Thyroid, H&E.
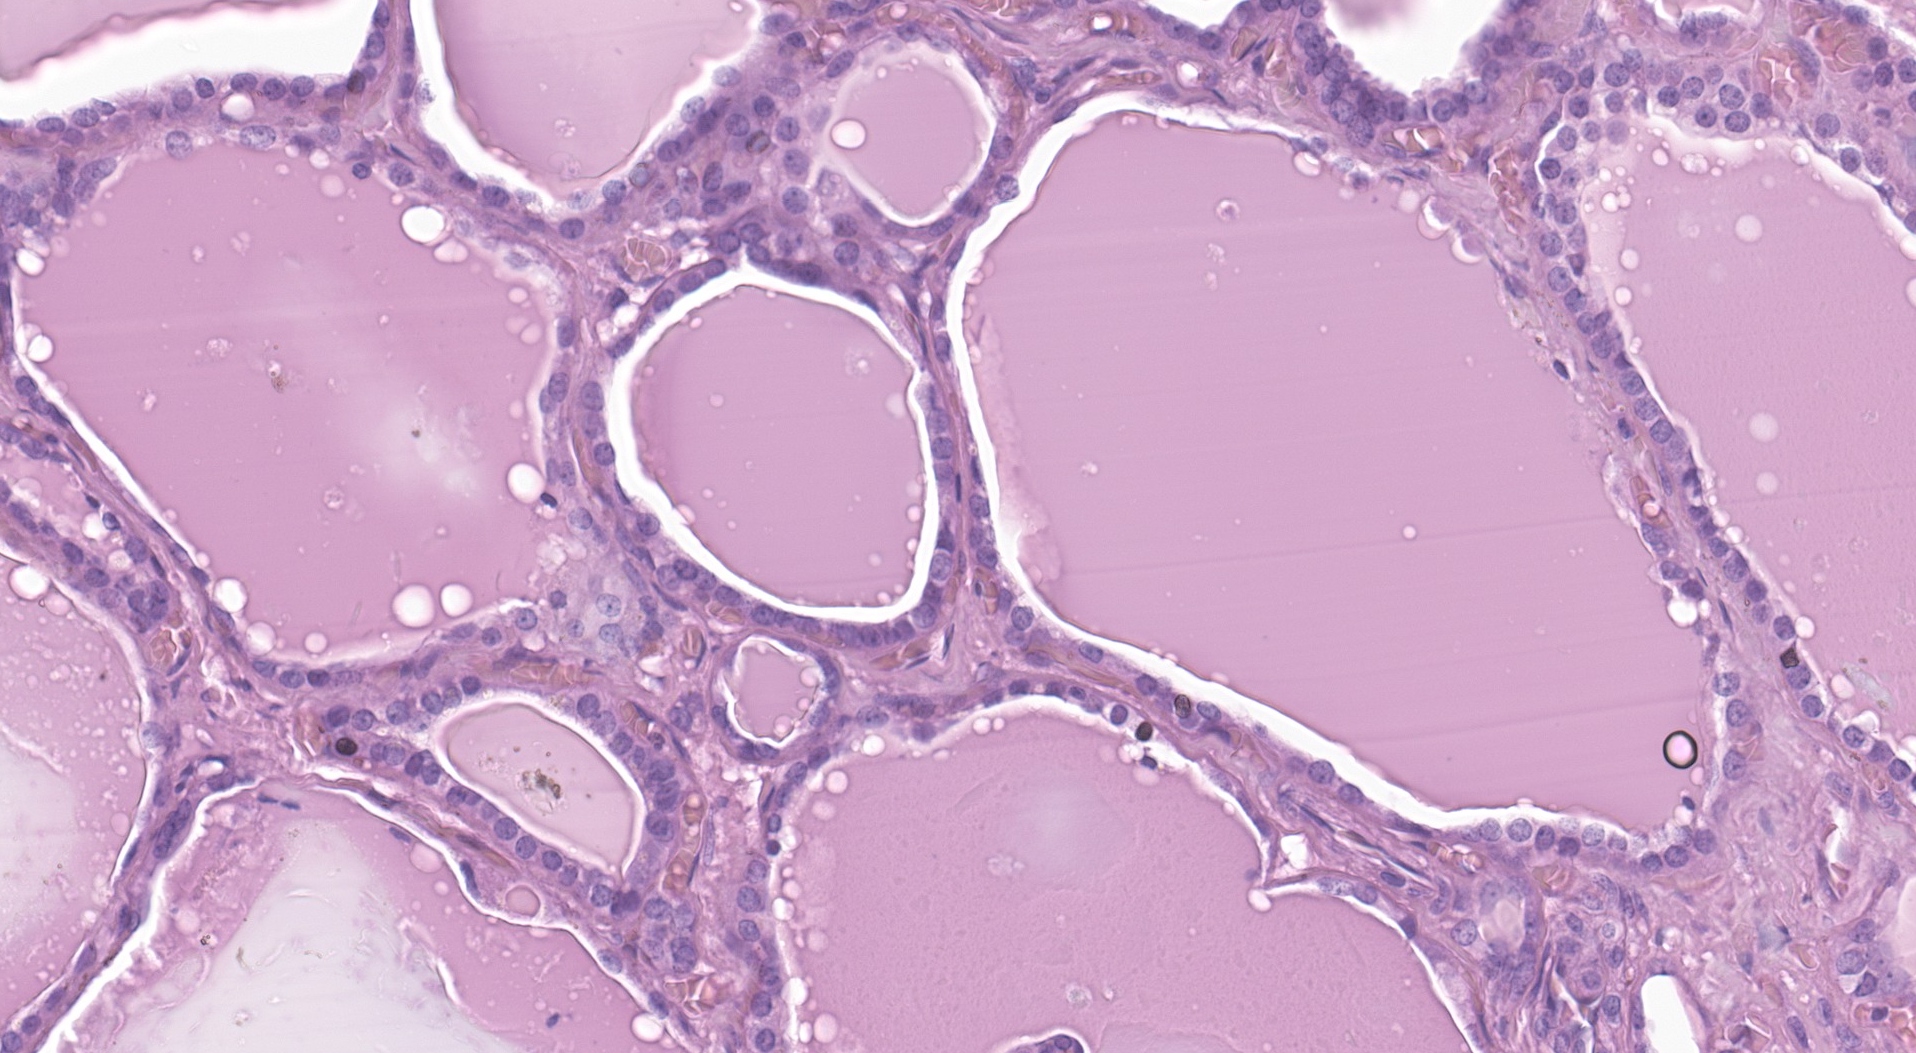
Features of papillary thyroid carcinoma are not seen.